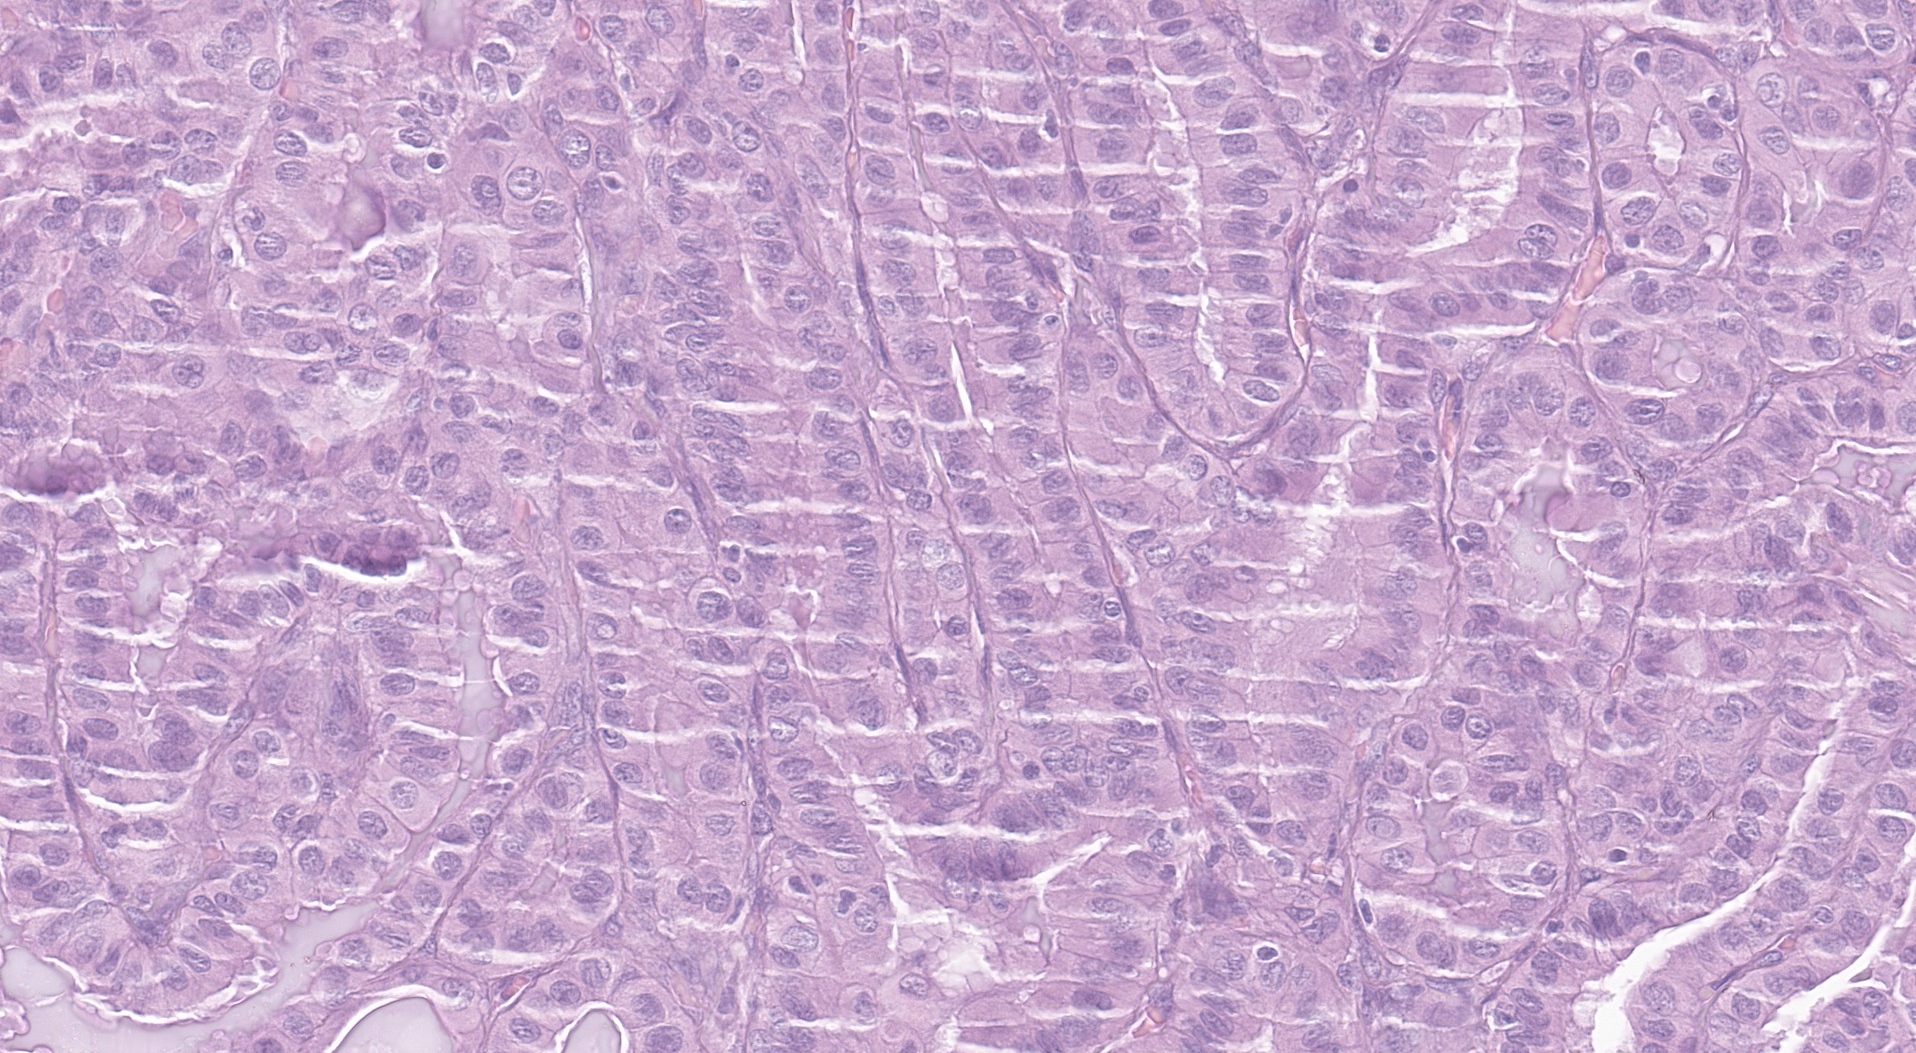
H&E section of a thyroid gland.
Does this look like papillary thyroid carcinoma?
Yes. The findings are consistent with papillary carcinoma of the thyroid.